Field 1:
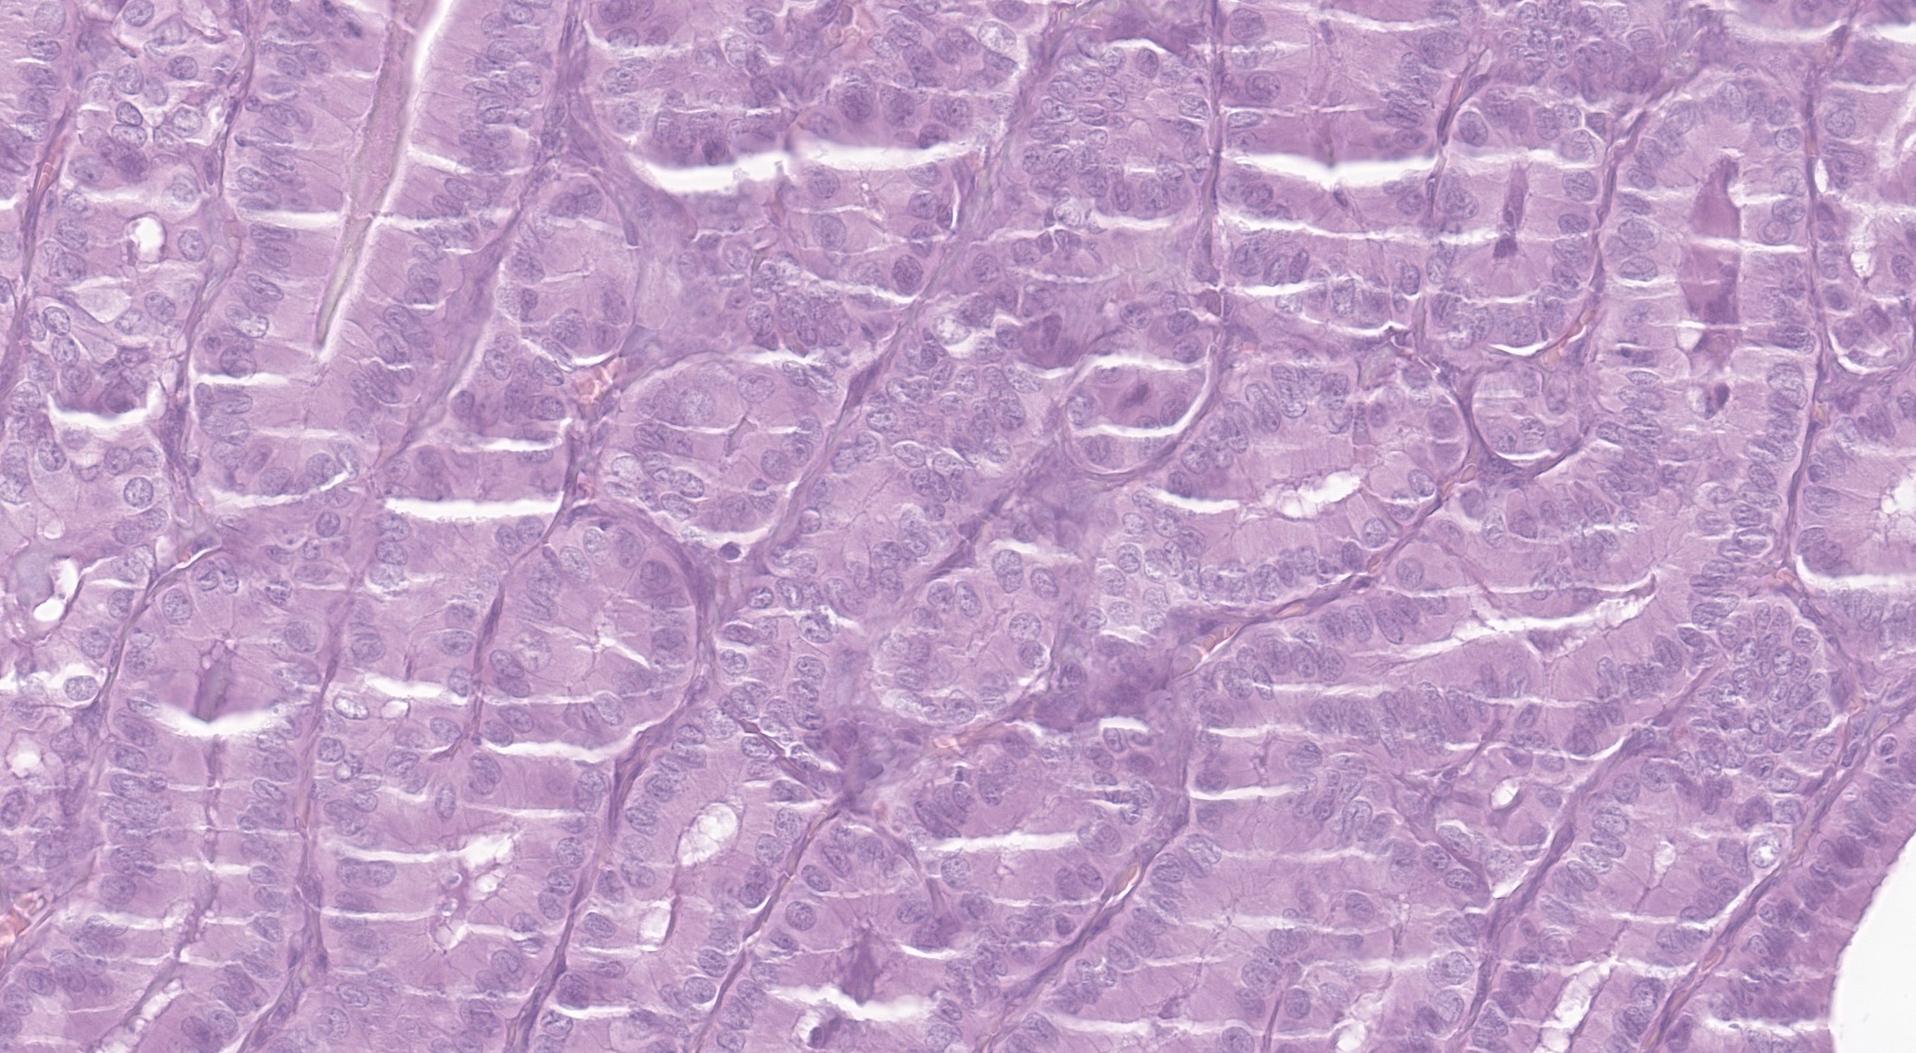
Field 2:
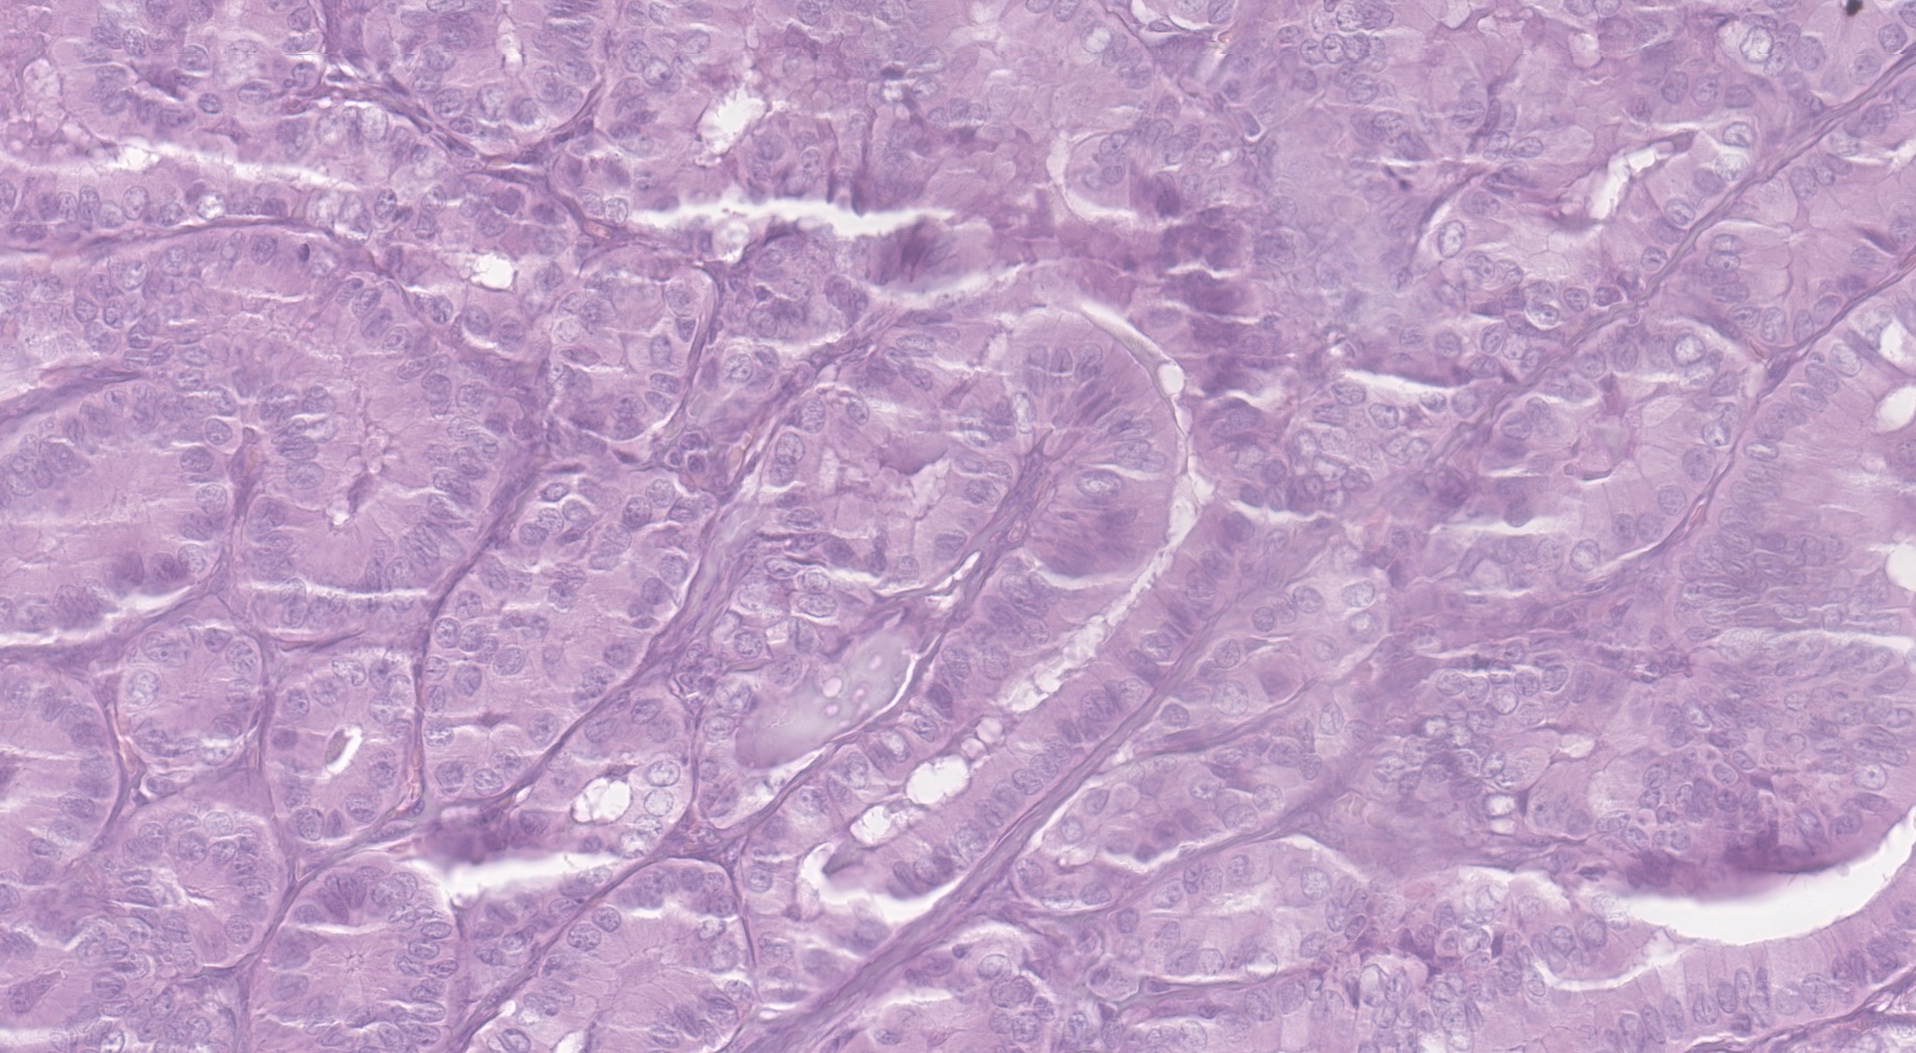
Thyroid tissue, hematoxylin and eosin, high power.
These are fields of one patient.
Field 1: features of papillary thyroid carcinoma.
Field 2: features of papillary thyroid carcinoma.